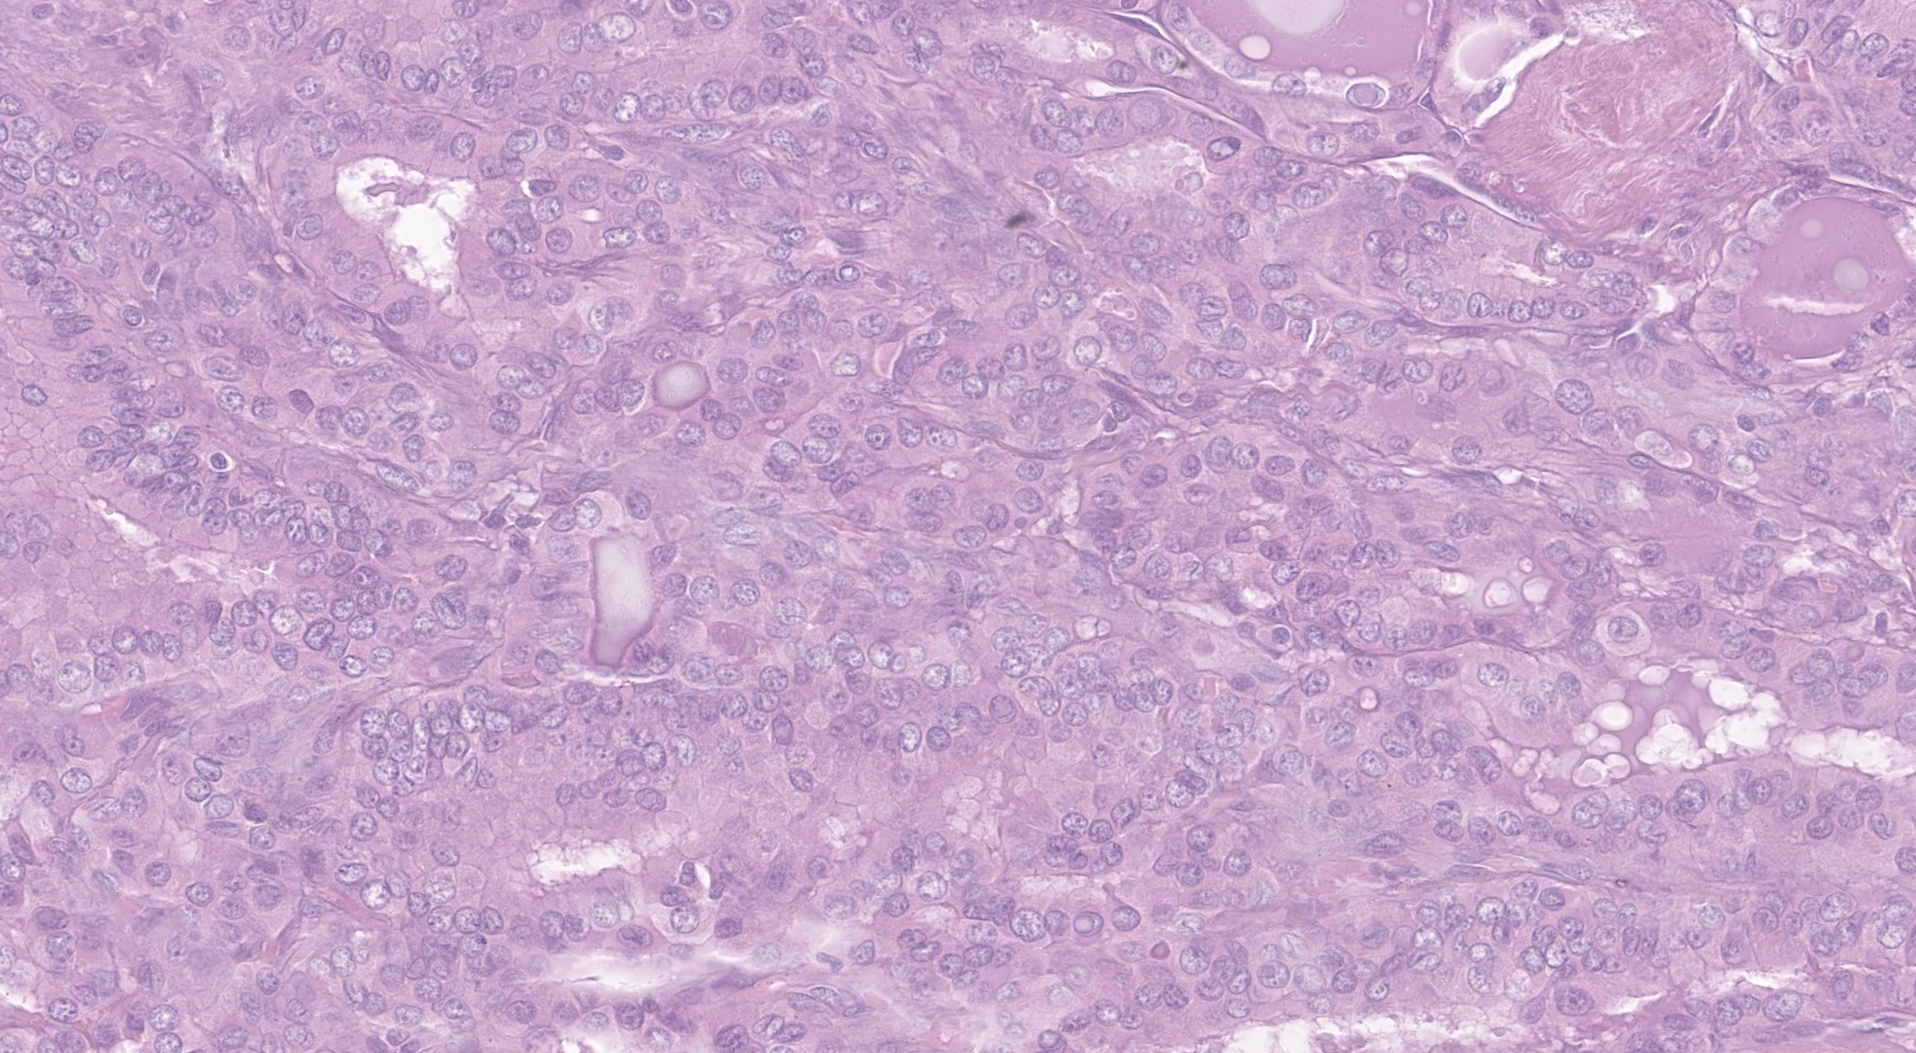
Histology of the thyroid, H&E, 40x.
The appearance is that of papillary thyroid carcinoma.